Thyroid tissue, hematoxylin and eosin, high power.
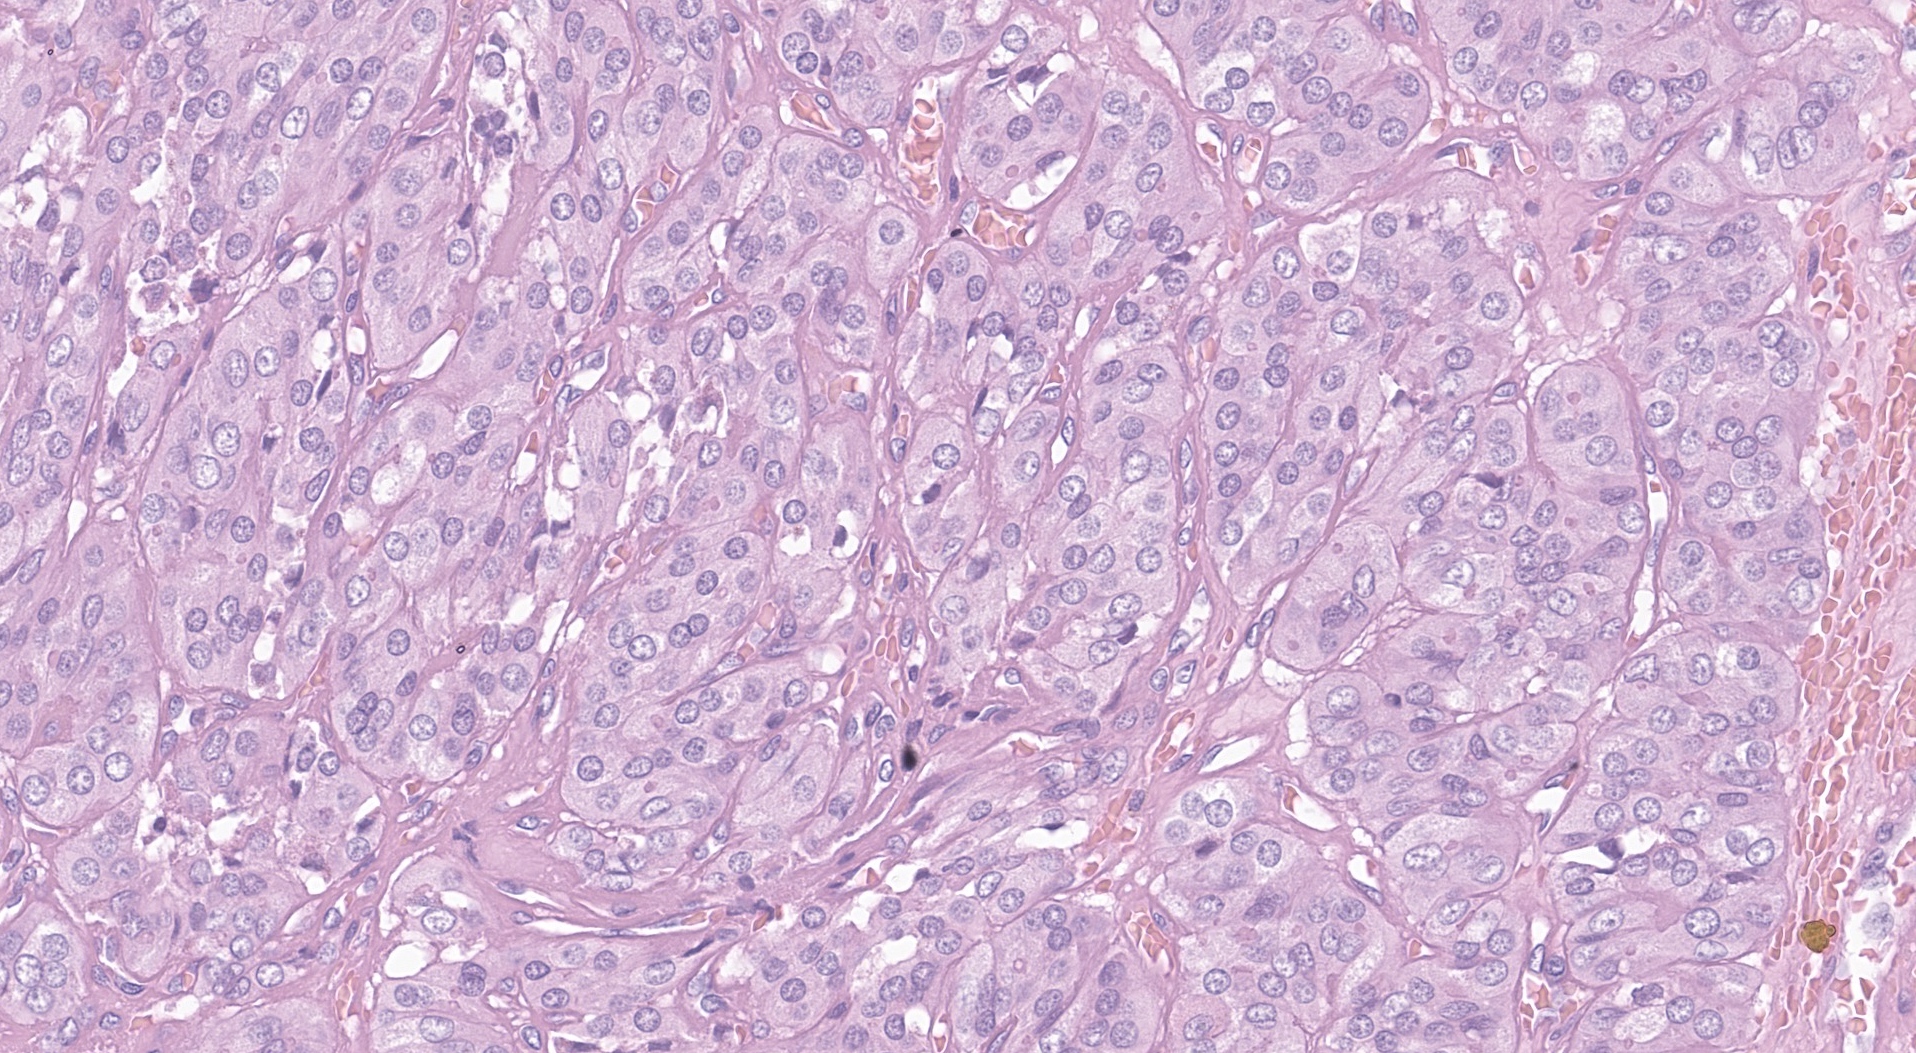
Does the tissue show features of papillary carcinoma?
Yes. The appearance is that of papillary thyroid carcinoma.